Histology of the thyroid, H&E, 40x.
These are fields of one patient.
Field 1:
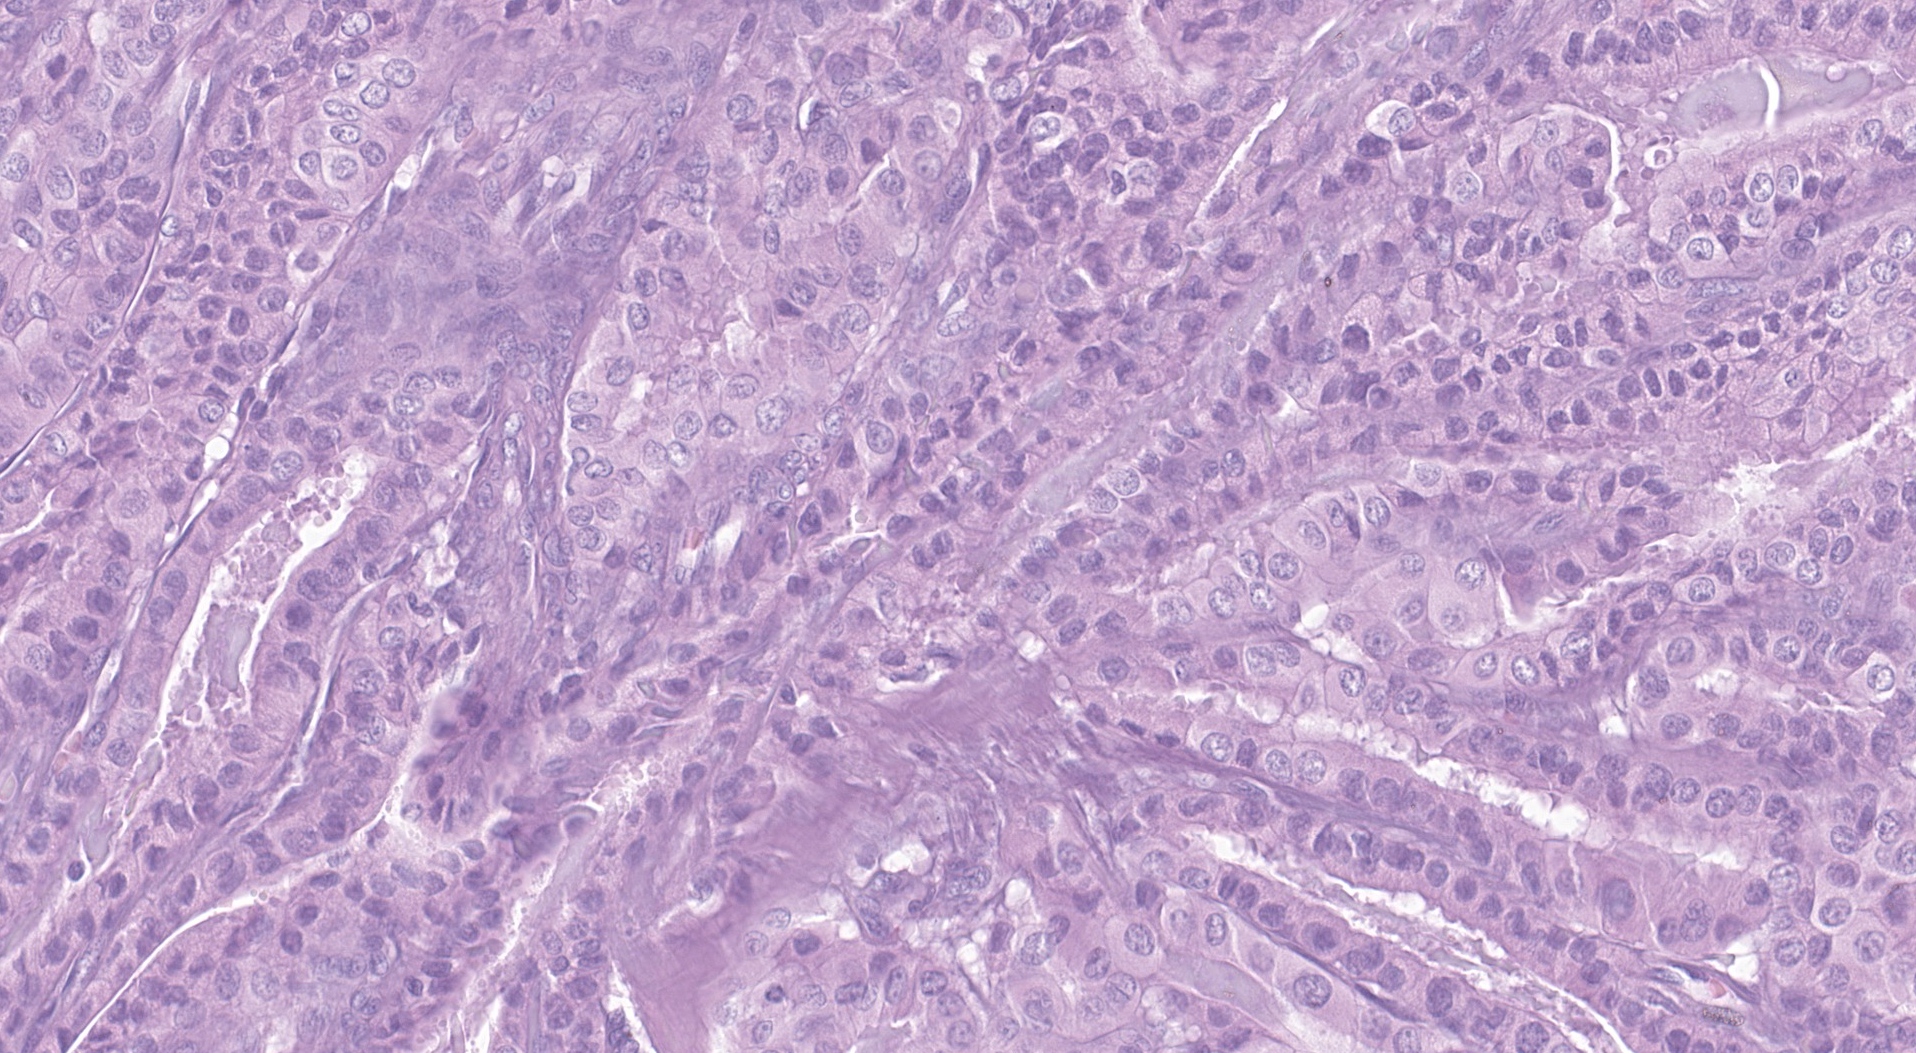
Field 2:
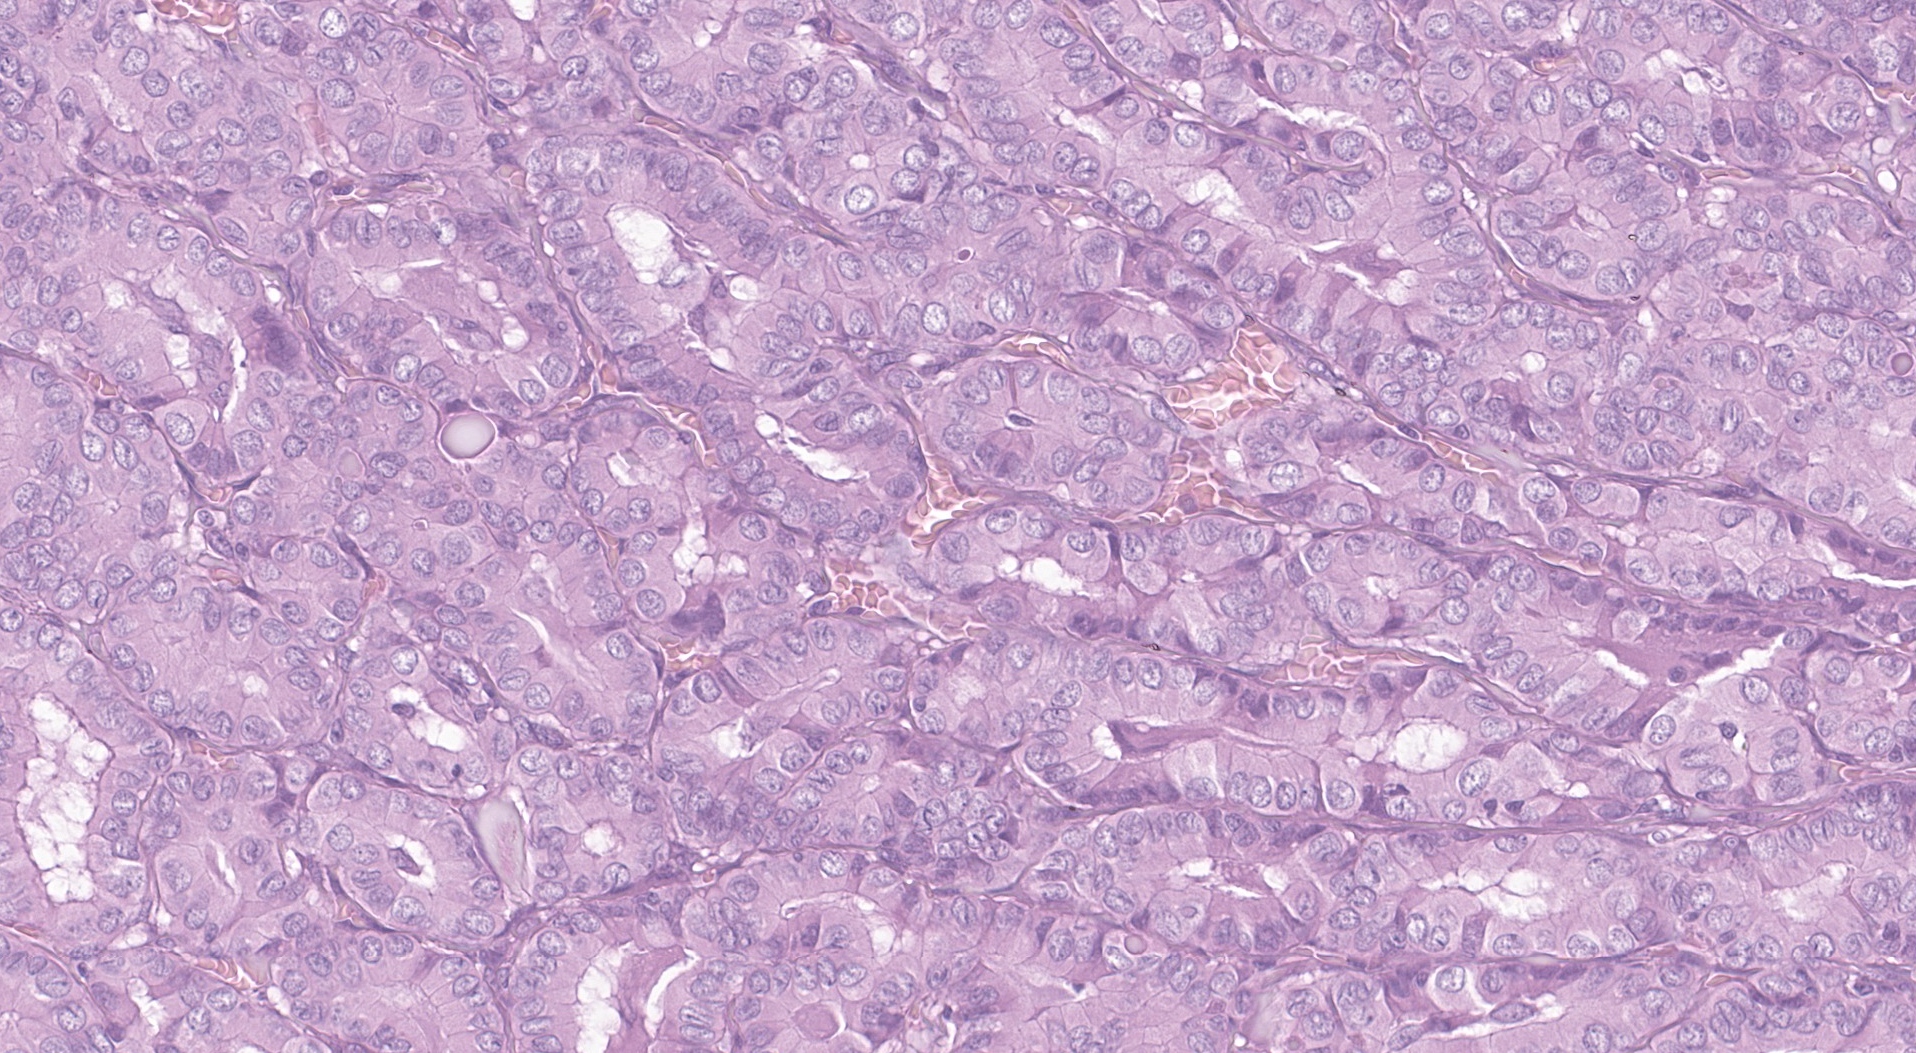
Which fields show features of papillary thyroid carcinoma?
Fields 1 and 2.